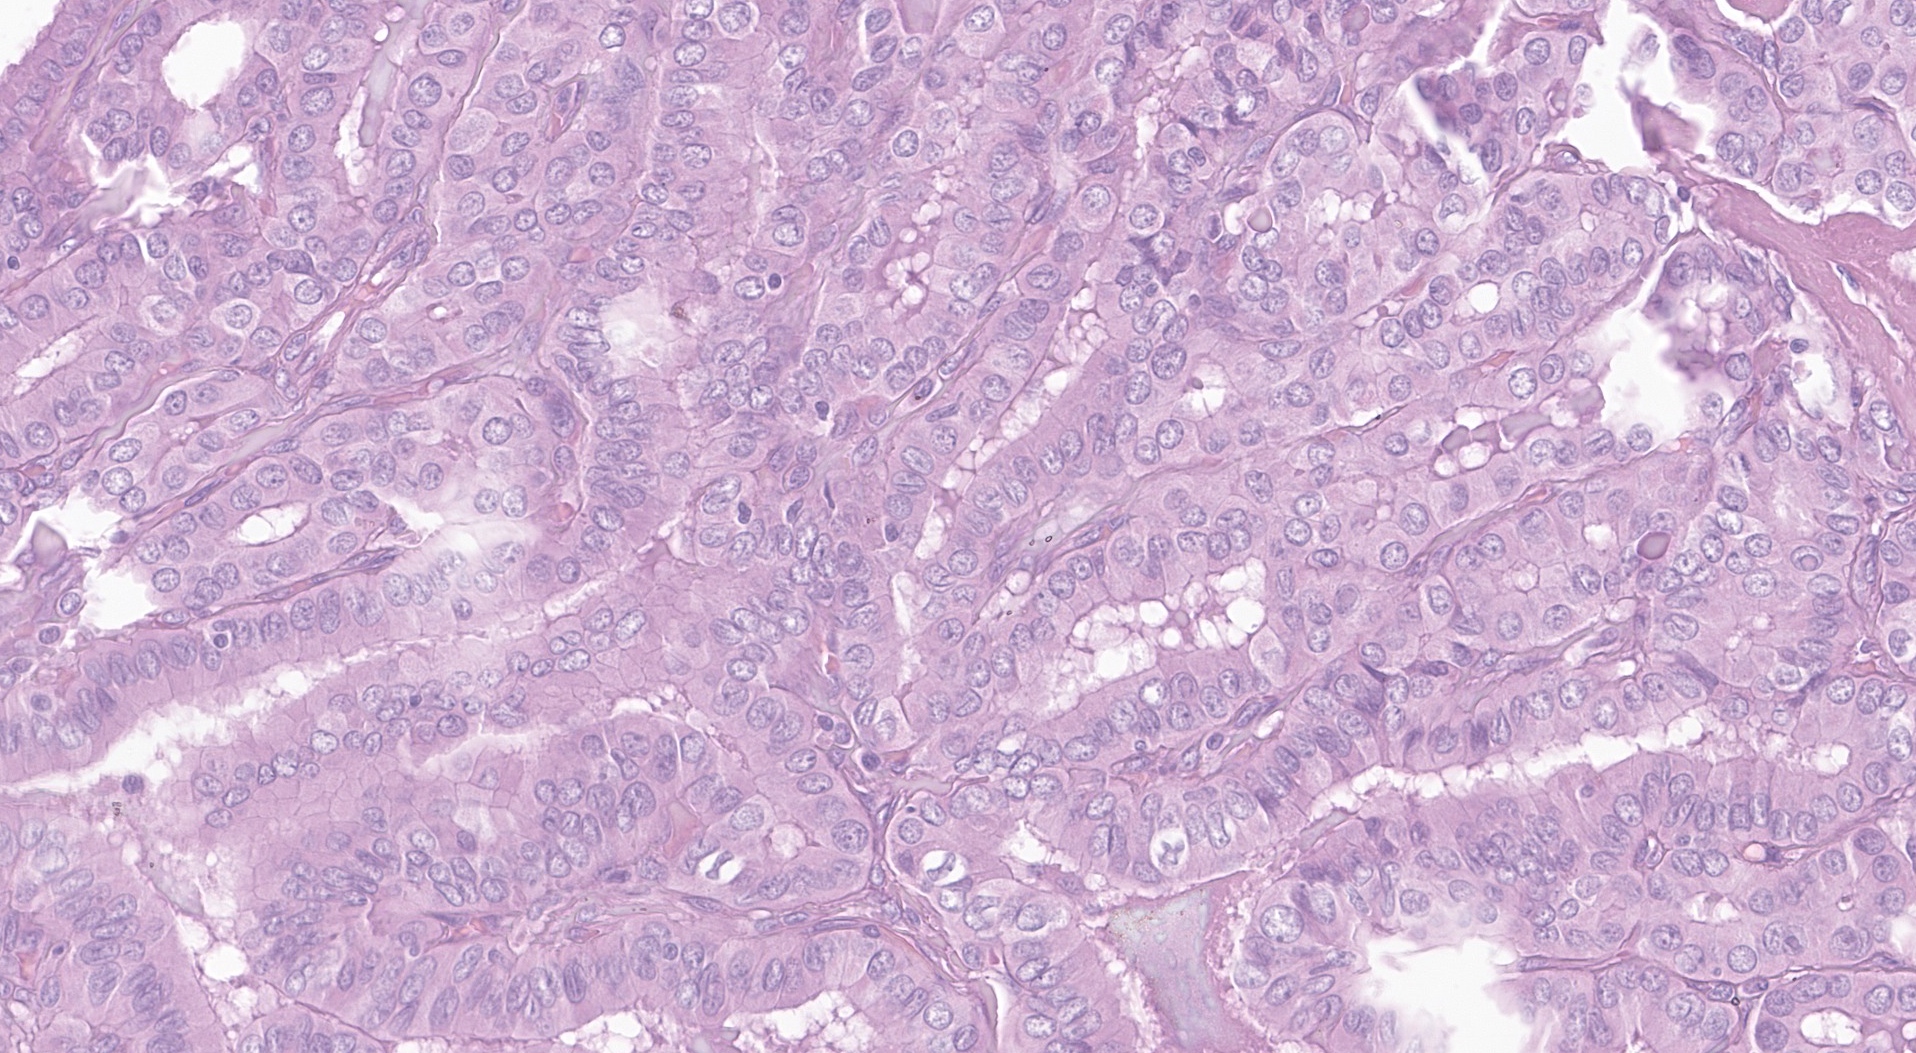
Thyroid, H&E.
Microscopy: features of papillary thyroid carcinoma.